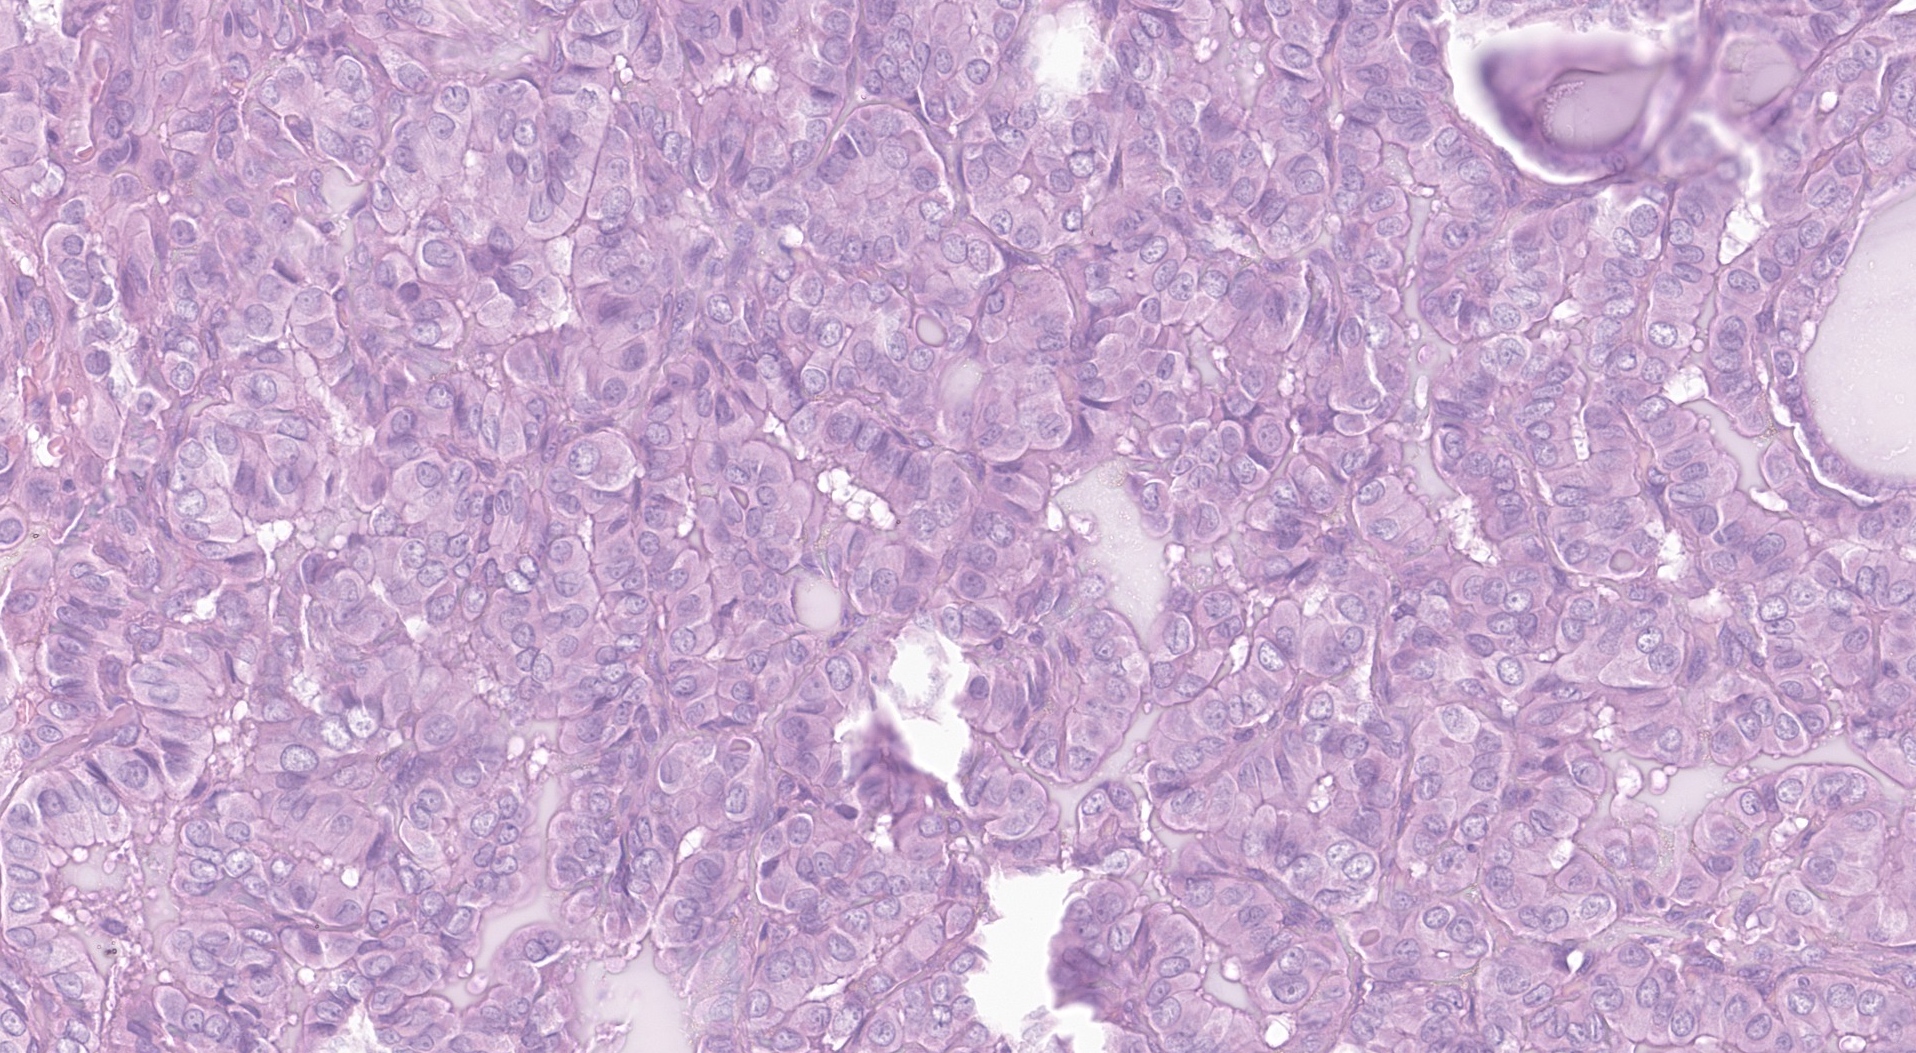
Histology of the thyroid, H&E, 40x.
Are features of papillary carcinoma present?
Yes. The appearance is that of papillary thyroid carcinoma.